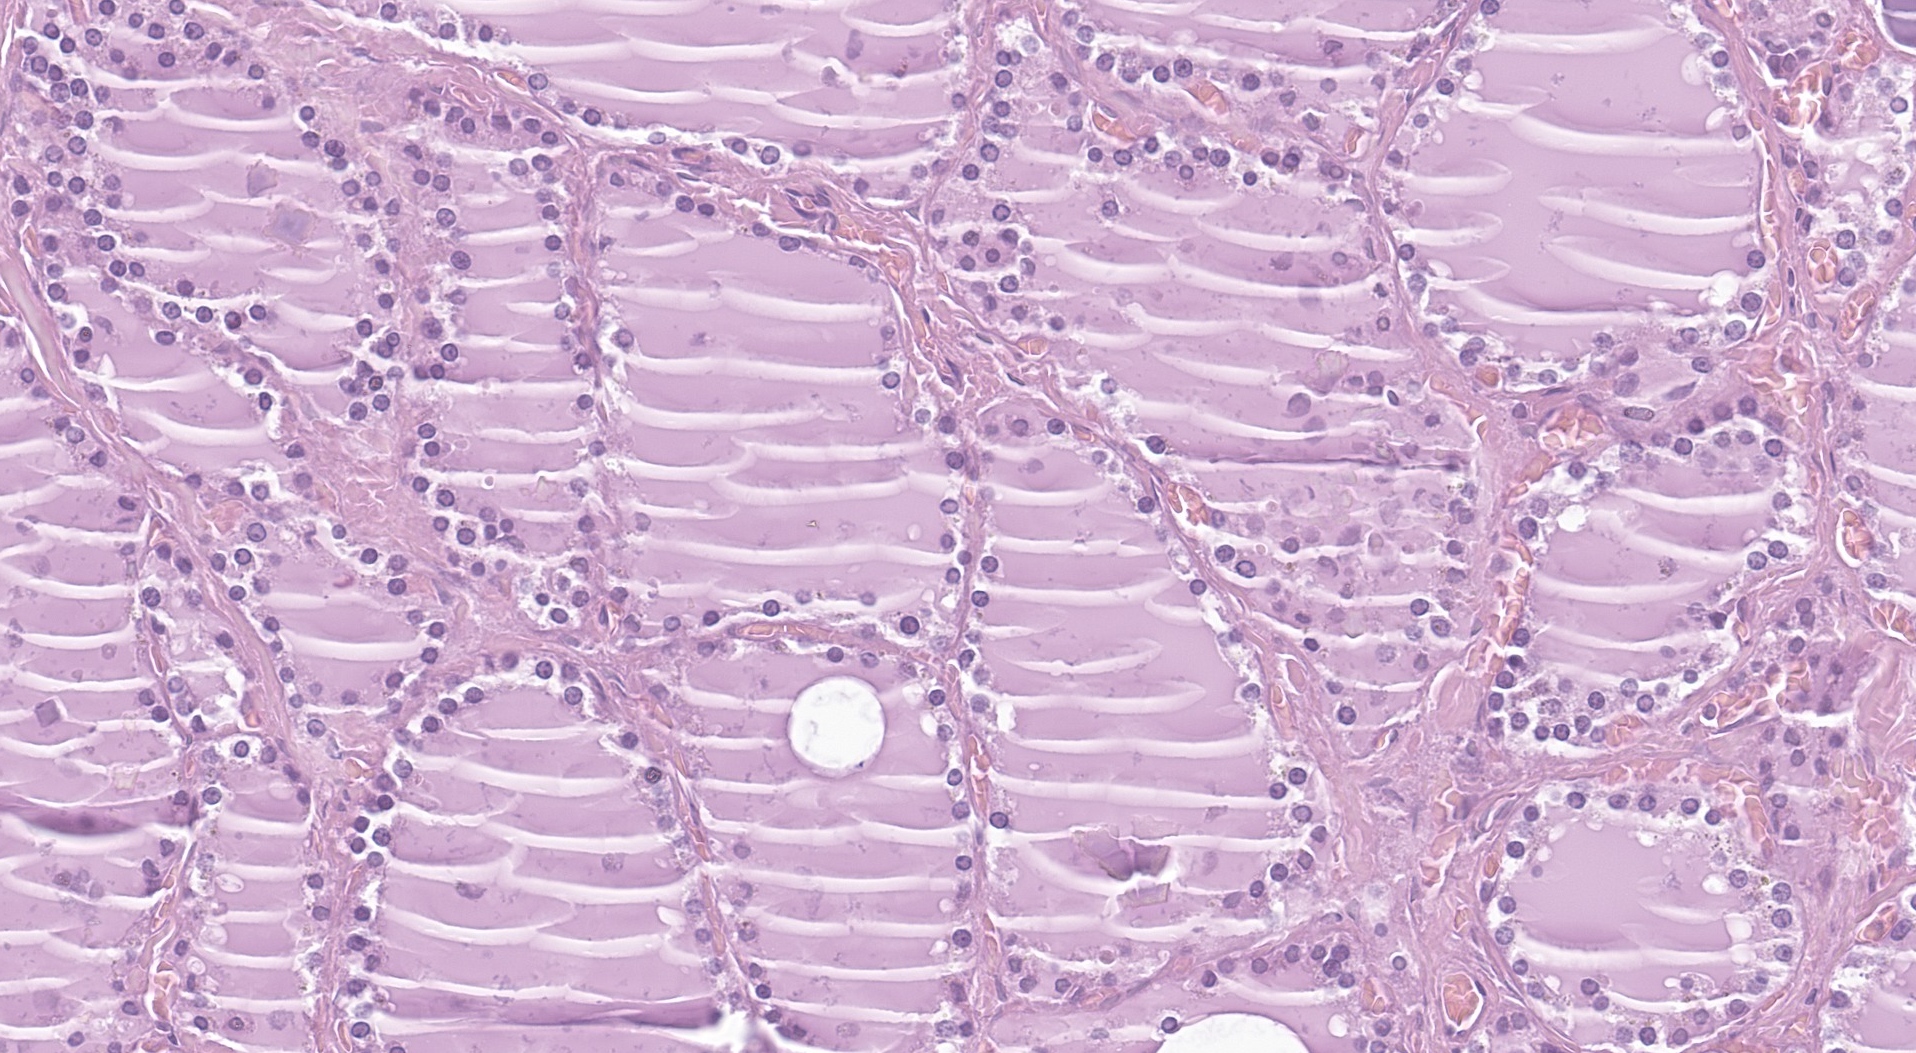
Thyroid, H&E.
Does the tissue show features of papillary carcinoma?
No. There are no features of papillary thyroid carcinoma.